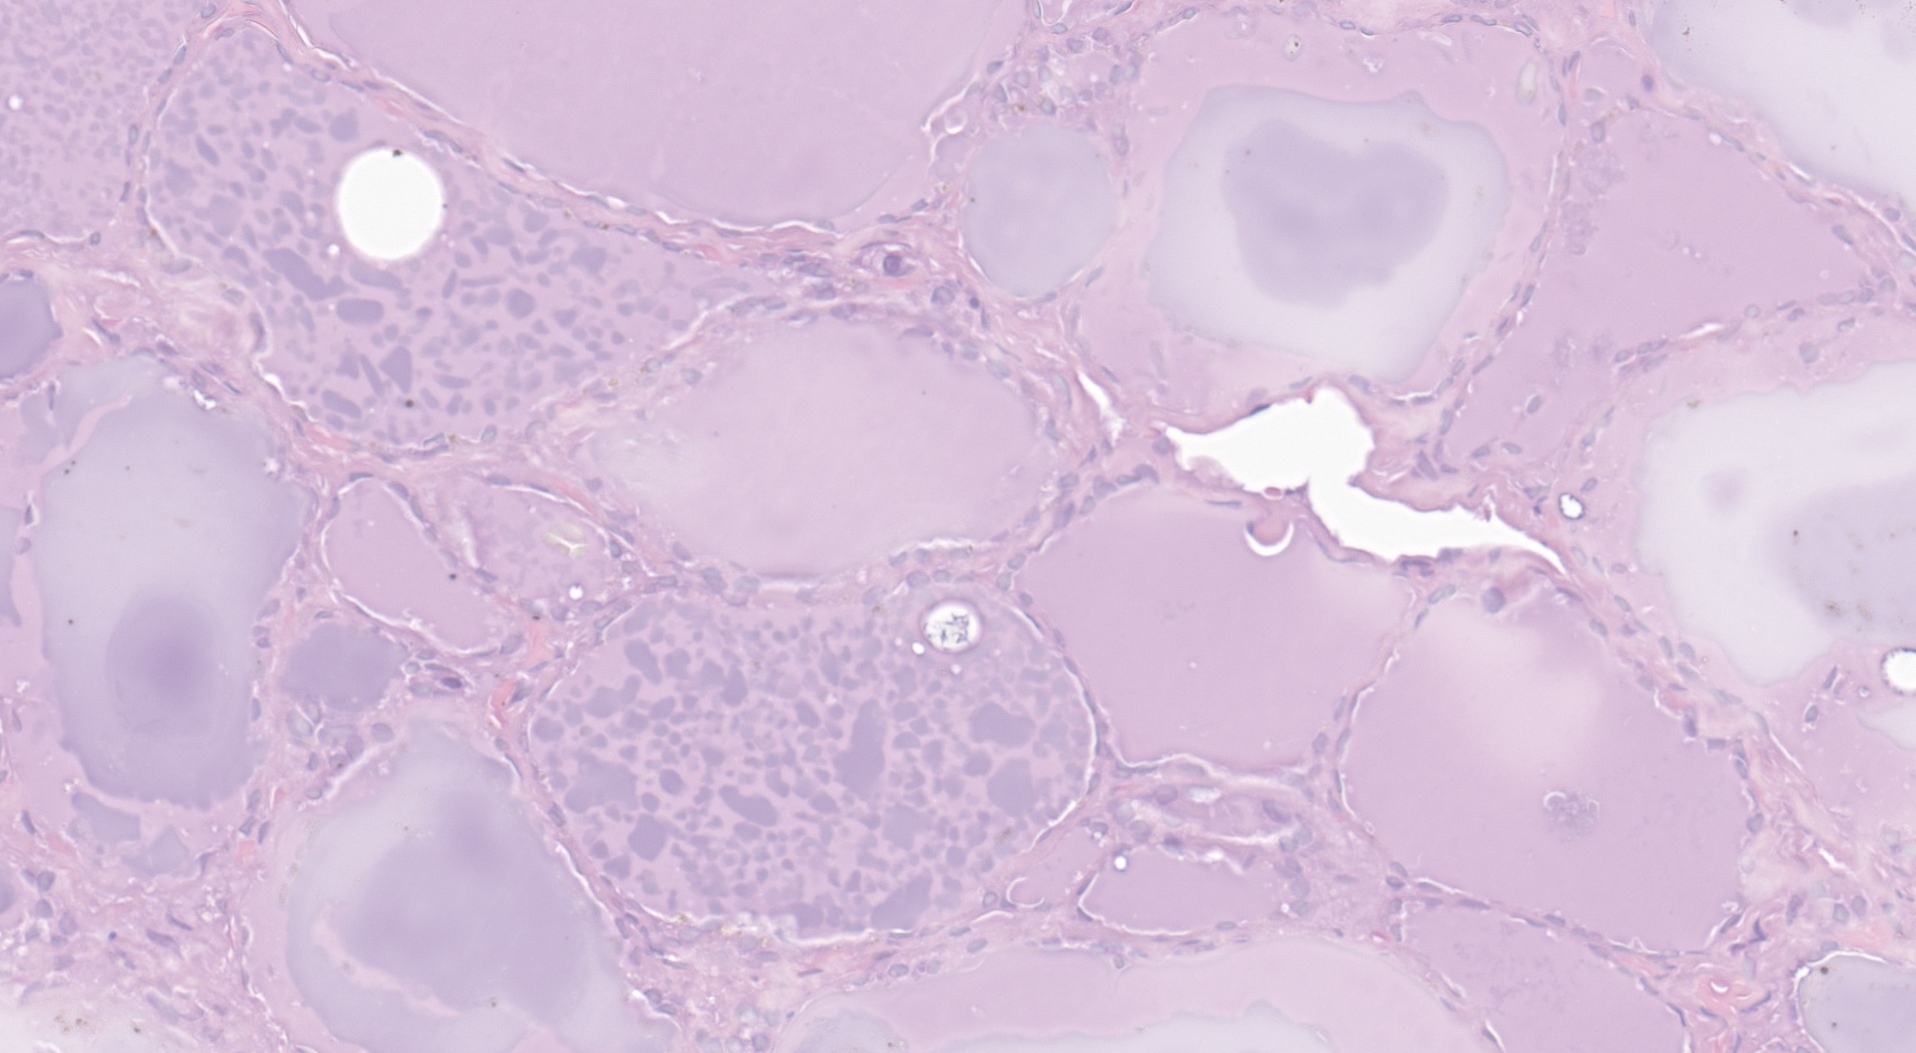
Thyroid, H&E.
This thyroid tissue does not look like papillary carcinoma.